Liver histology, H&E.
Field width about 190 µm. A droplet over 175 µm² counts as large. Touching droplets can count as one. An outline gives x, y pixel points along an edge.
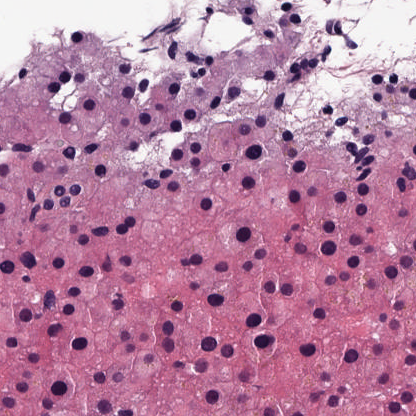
Fat droplets take up under 0.5% of the tissue in this field, a single small droplet.